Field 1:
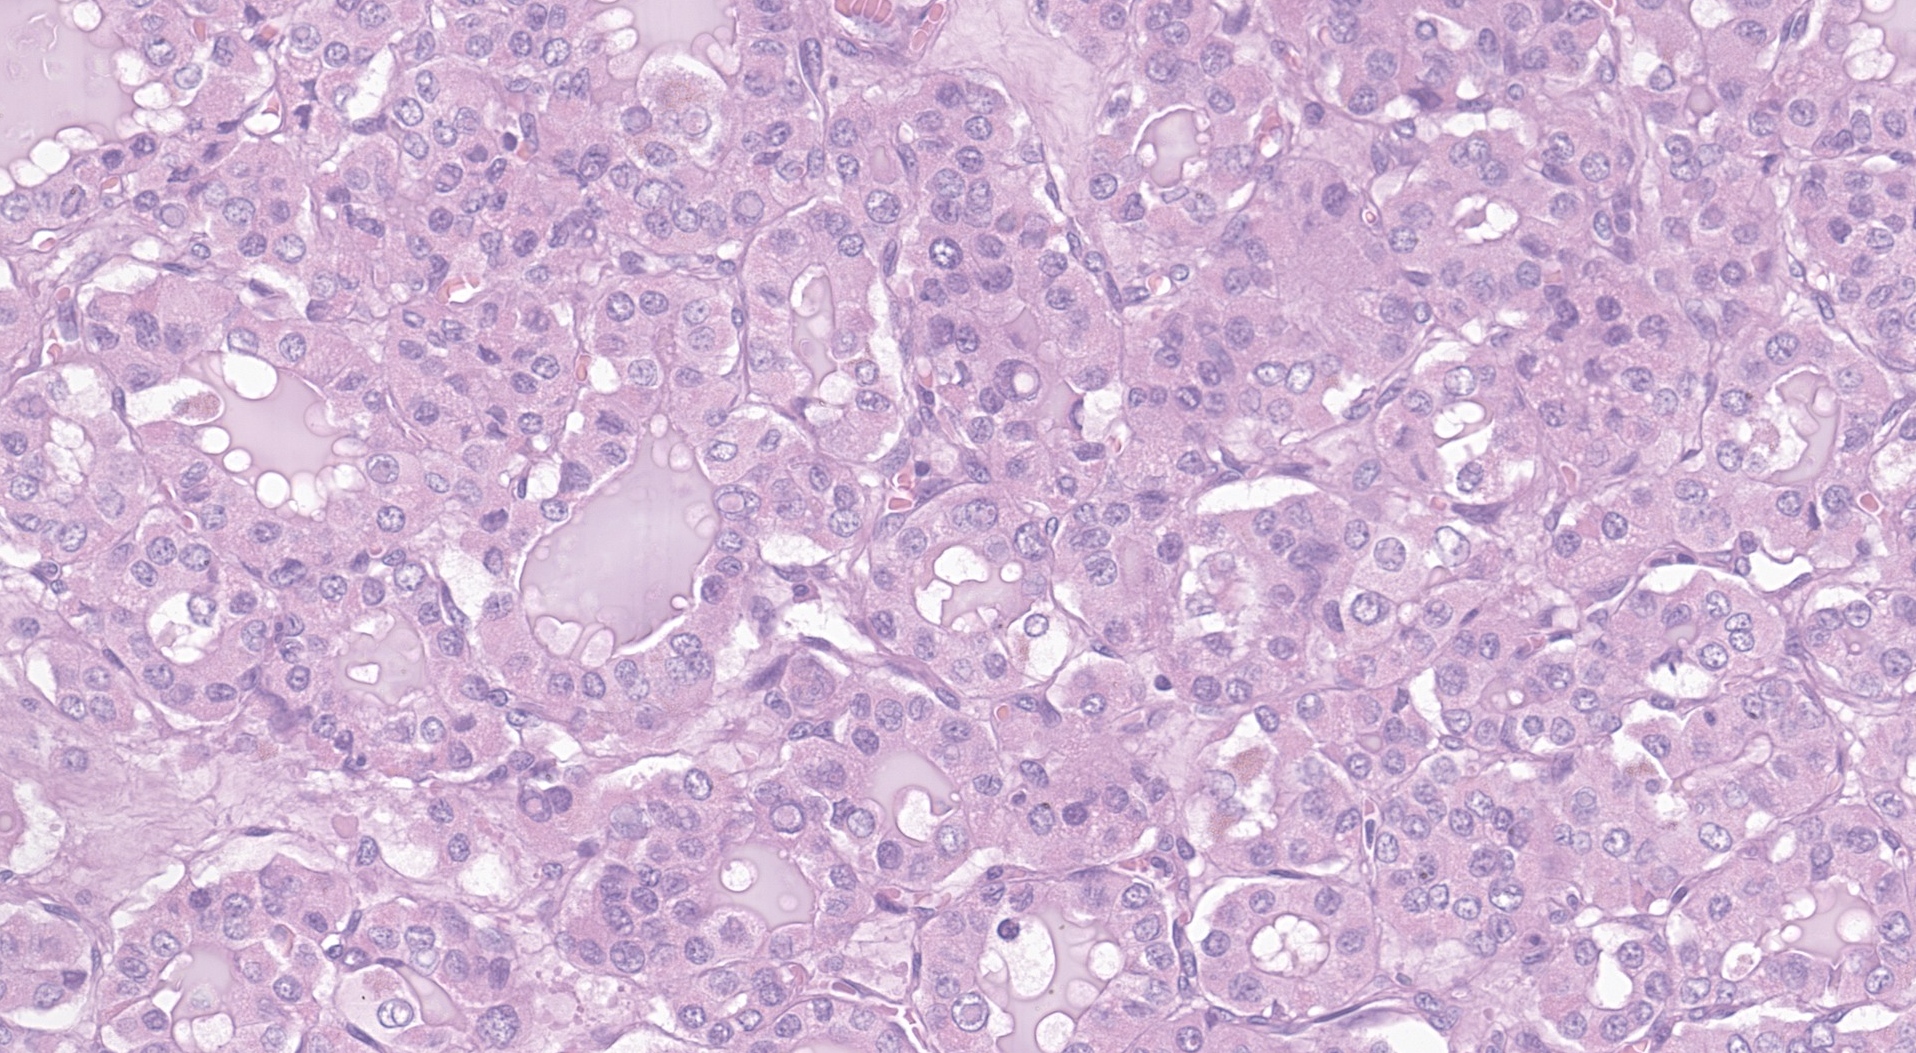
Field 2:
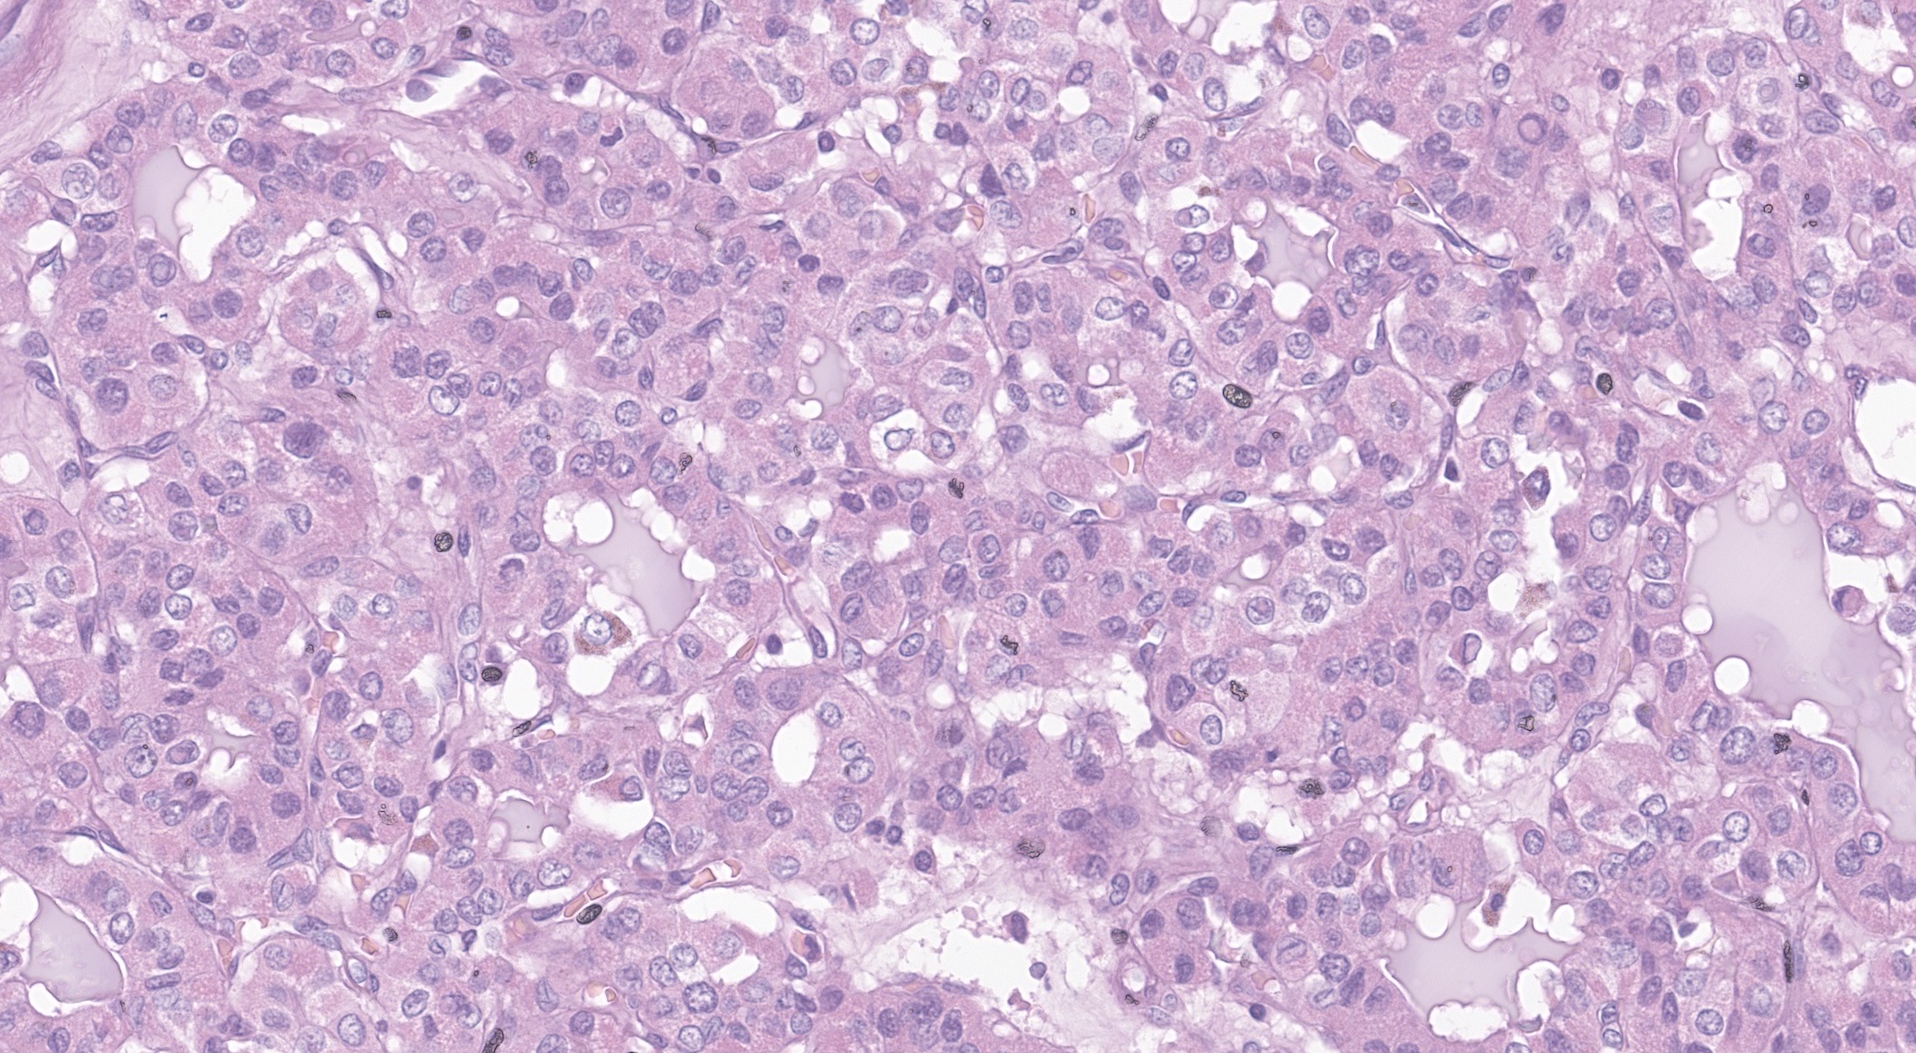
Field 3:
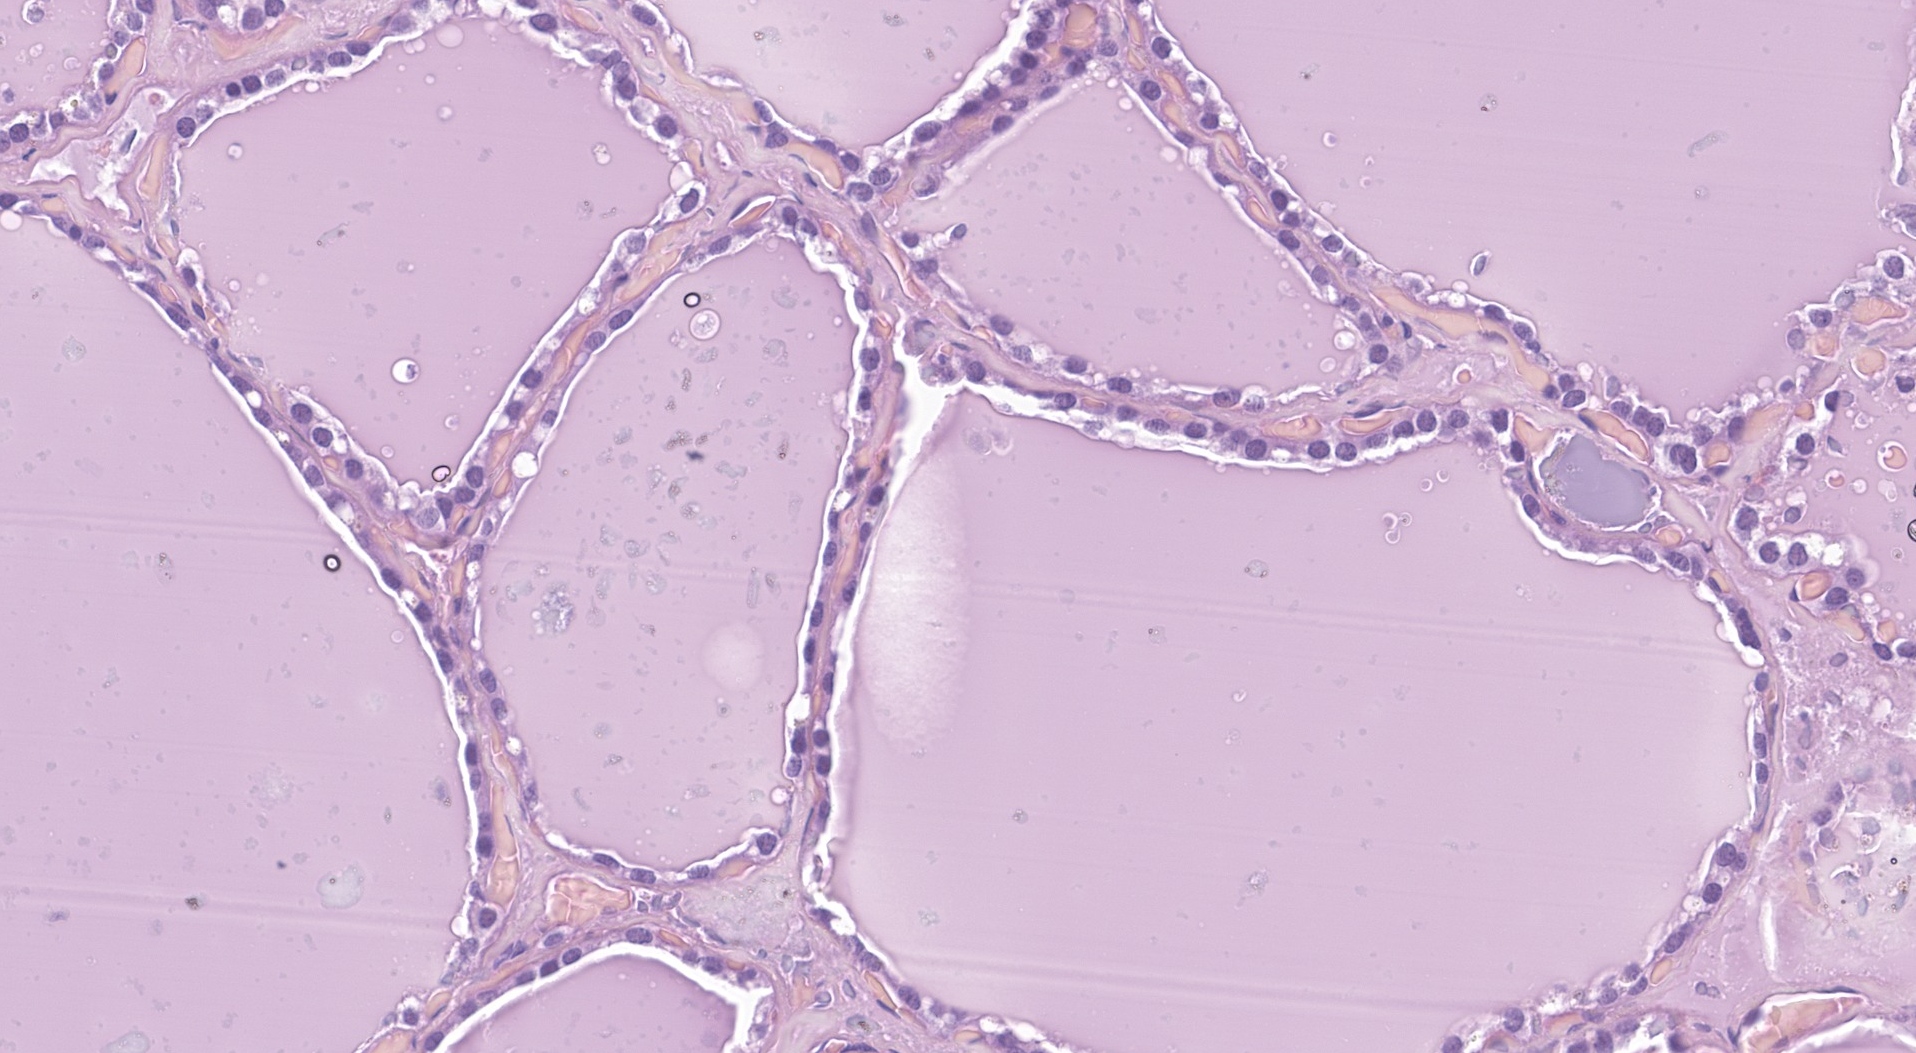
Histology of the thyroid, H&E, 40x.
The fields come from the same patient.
Field 1: consistent with papillary carcinoma.
Field 2: consistent with papillary carcinoma.
Field 3: no sign of papillary carcinoma.